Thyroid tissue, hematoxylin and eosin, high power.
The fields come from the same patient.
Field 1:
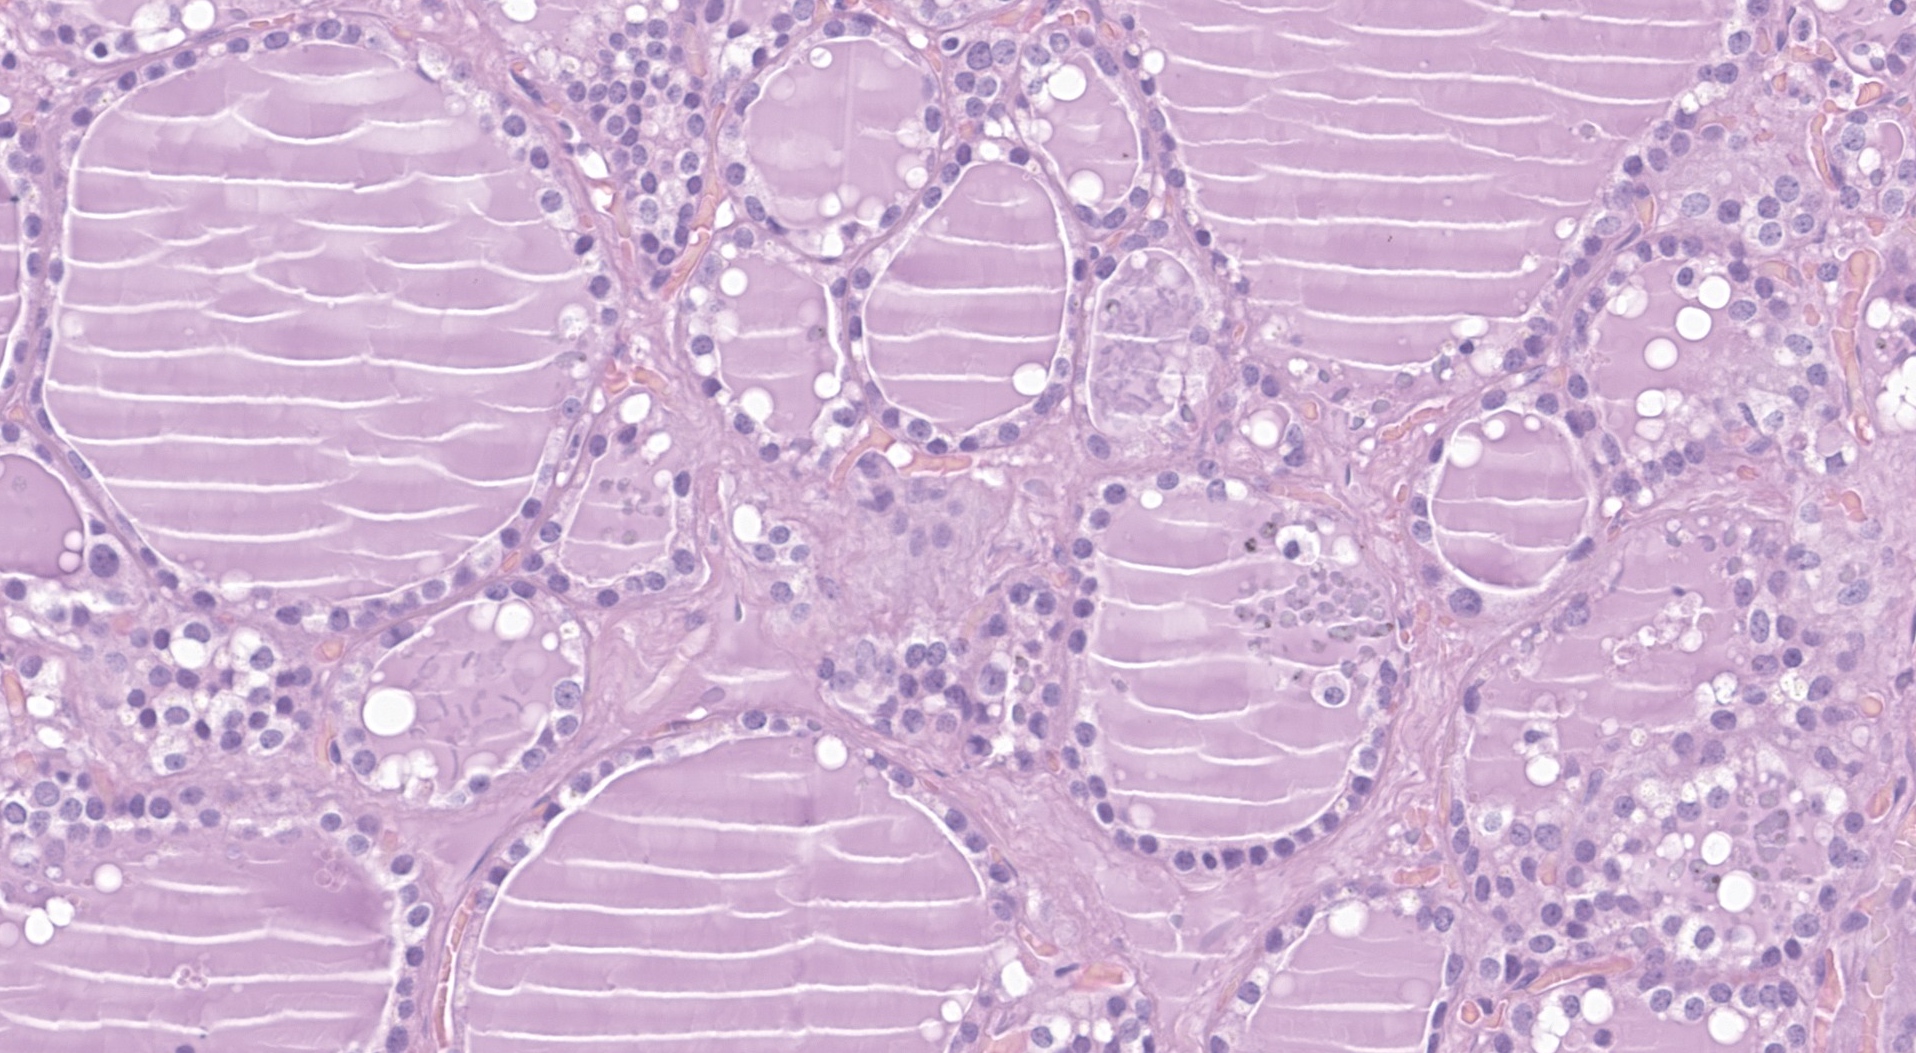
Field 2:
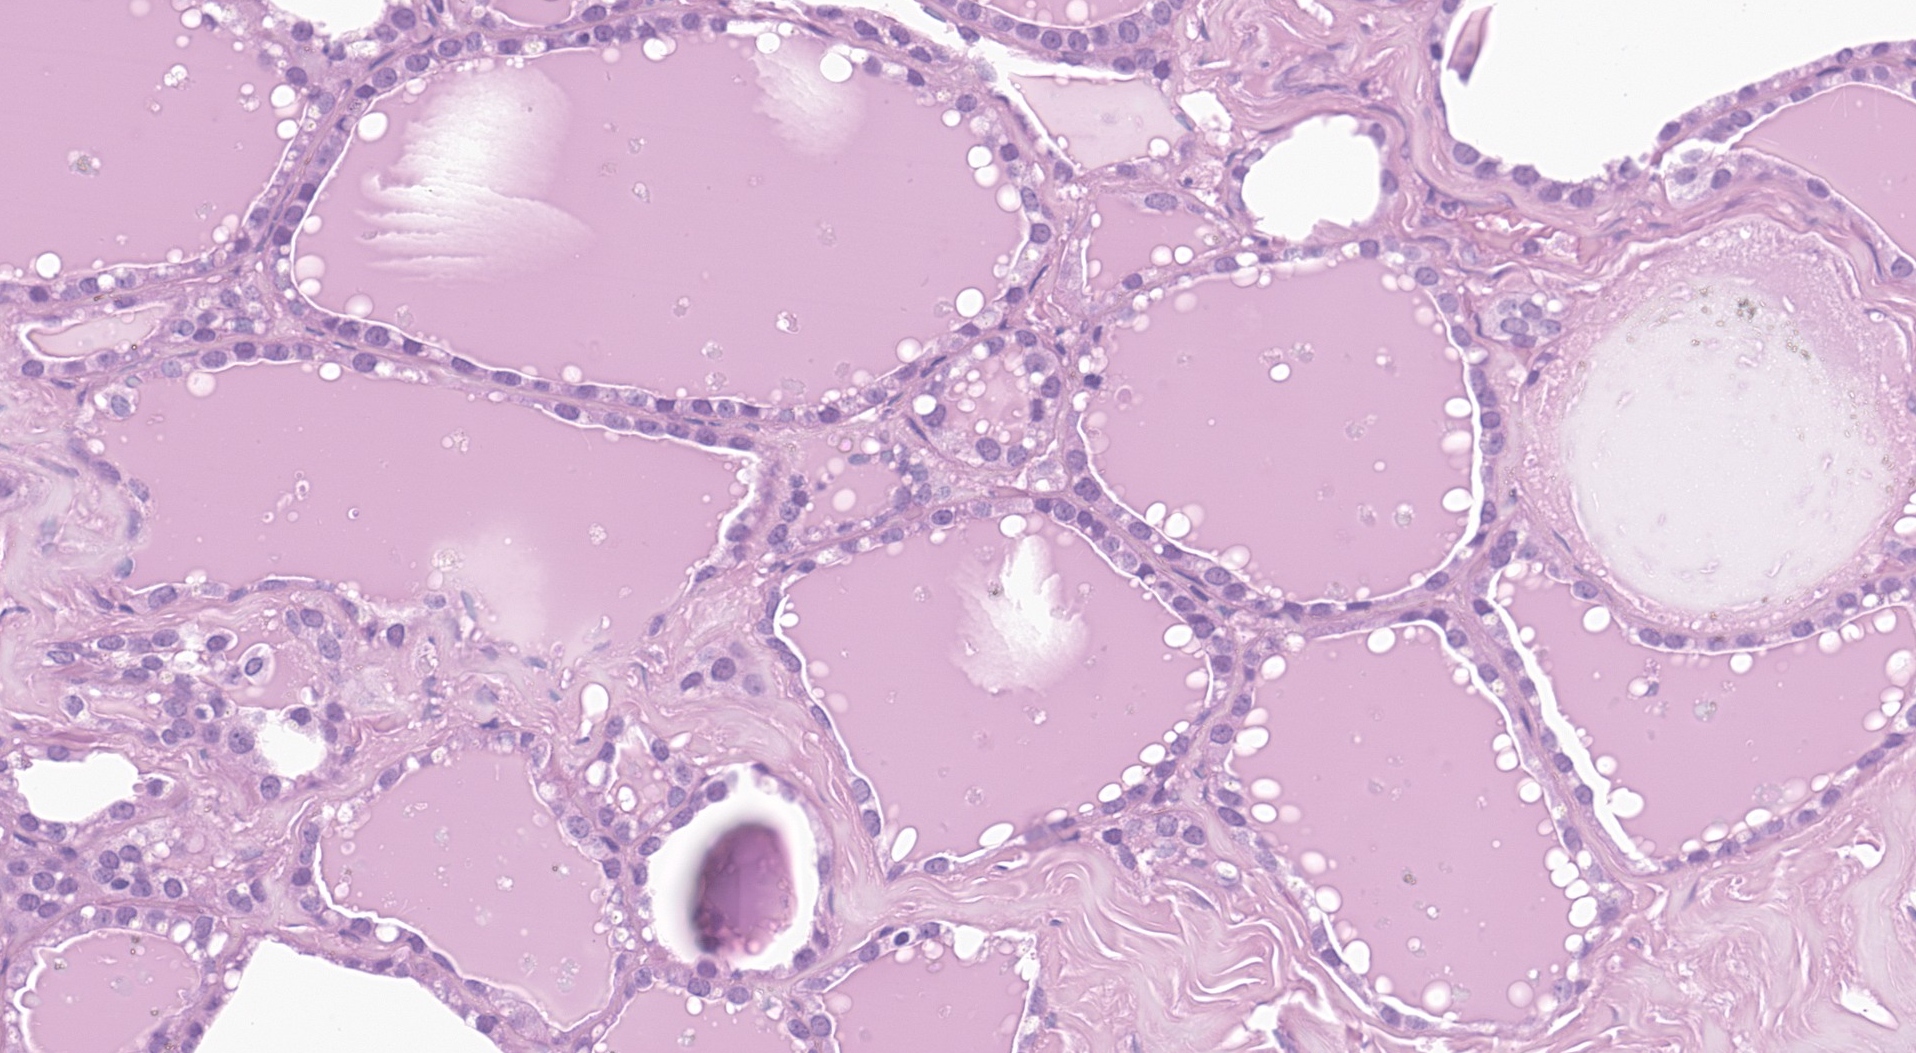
Findings: no sign of papillary carcinoma.